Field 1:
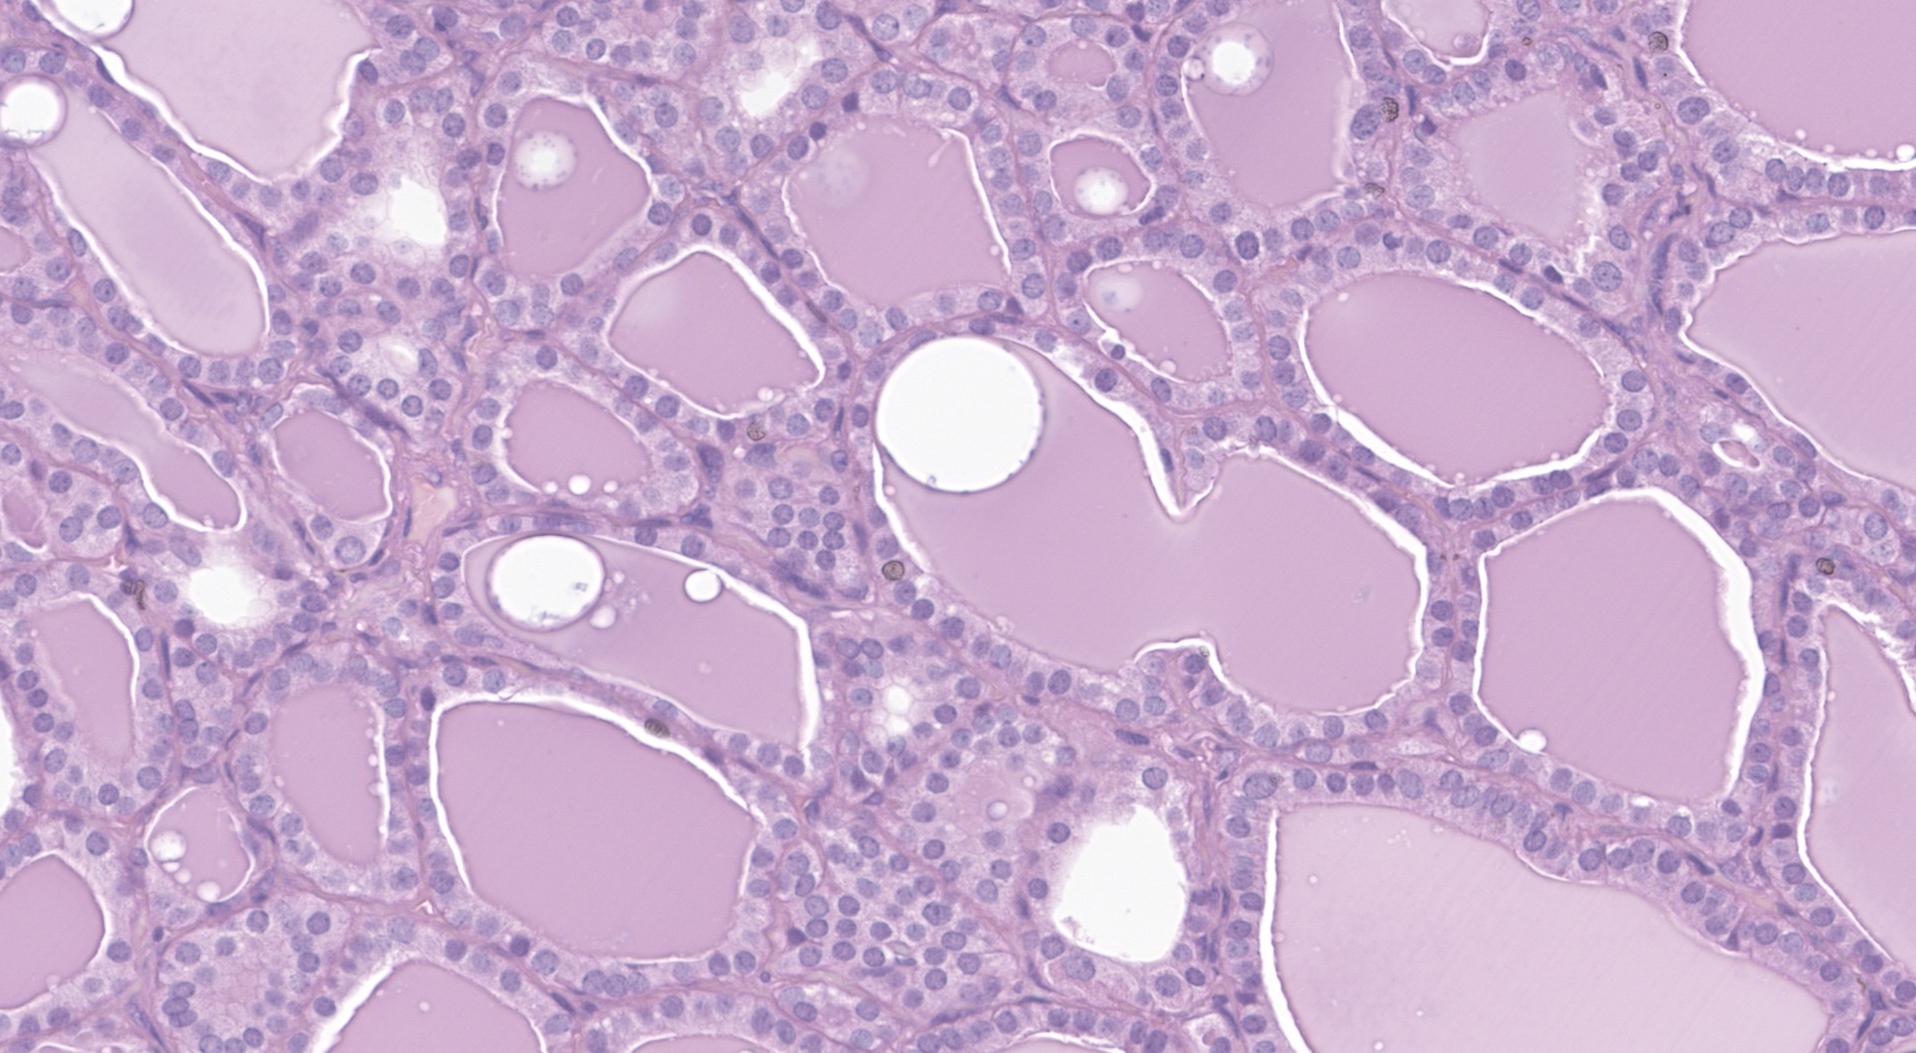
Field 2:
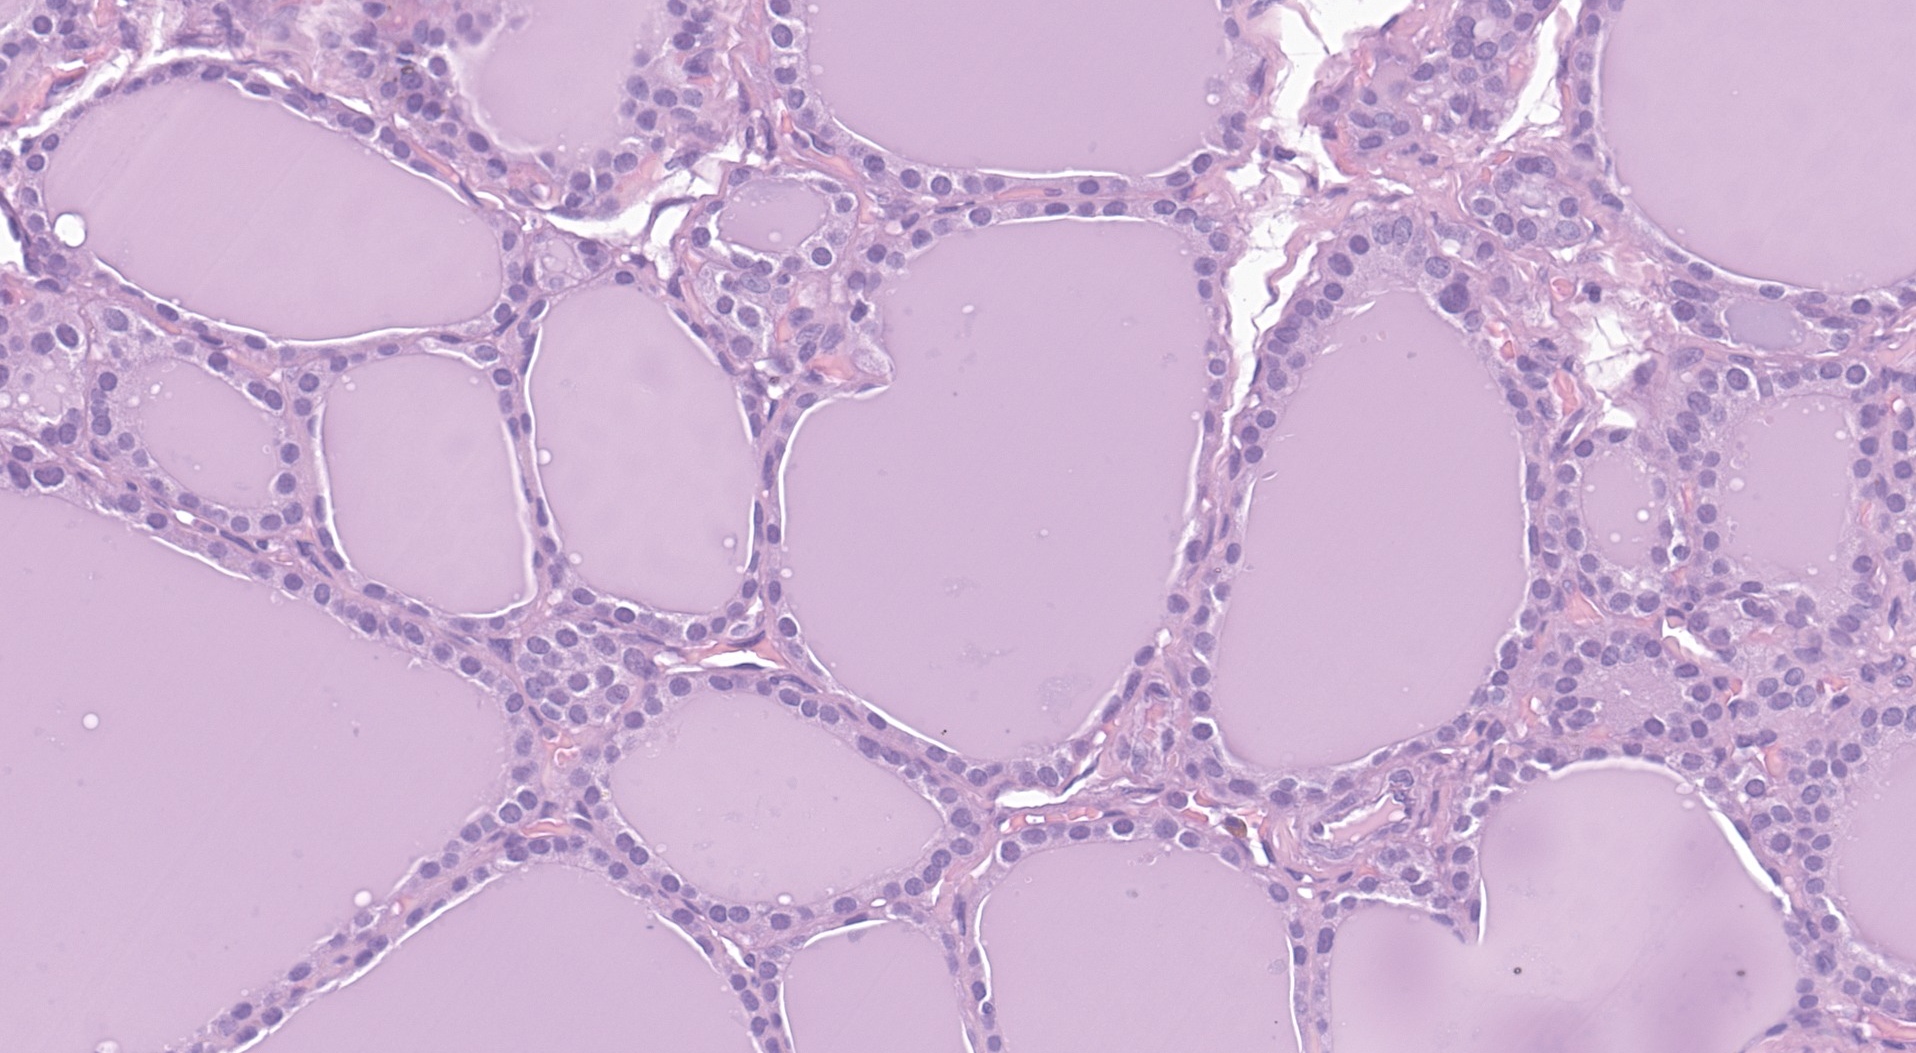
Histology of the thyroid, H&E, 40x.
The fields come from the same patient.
Field 1: no sign of papillary carcinoma.
Field 2: no sign of papillary carcinoma.